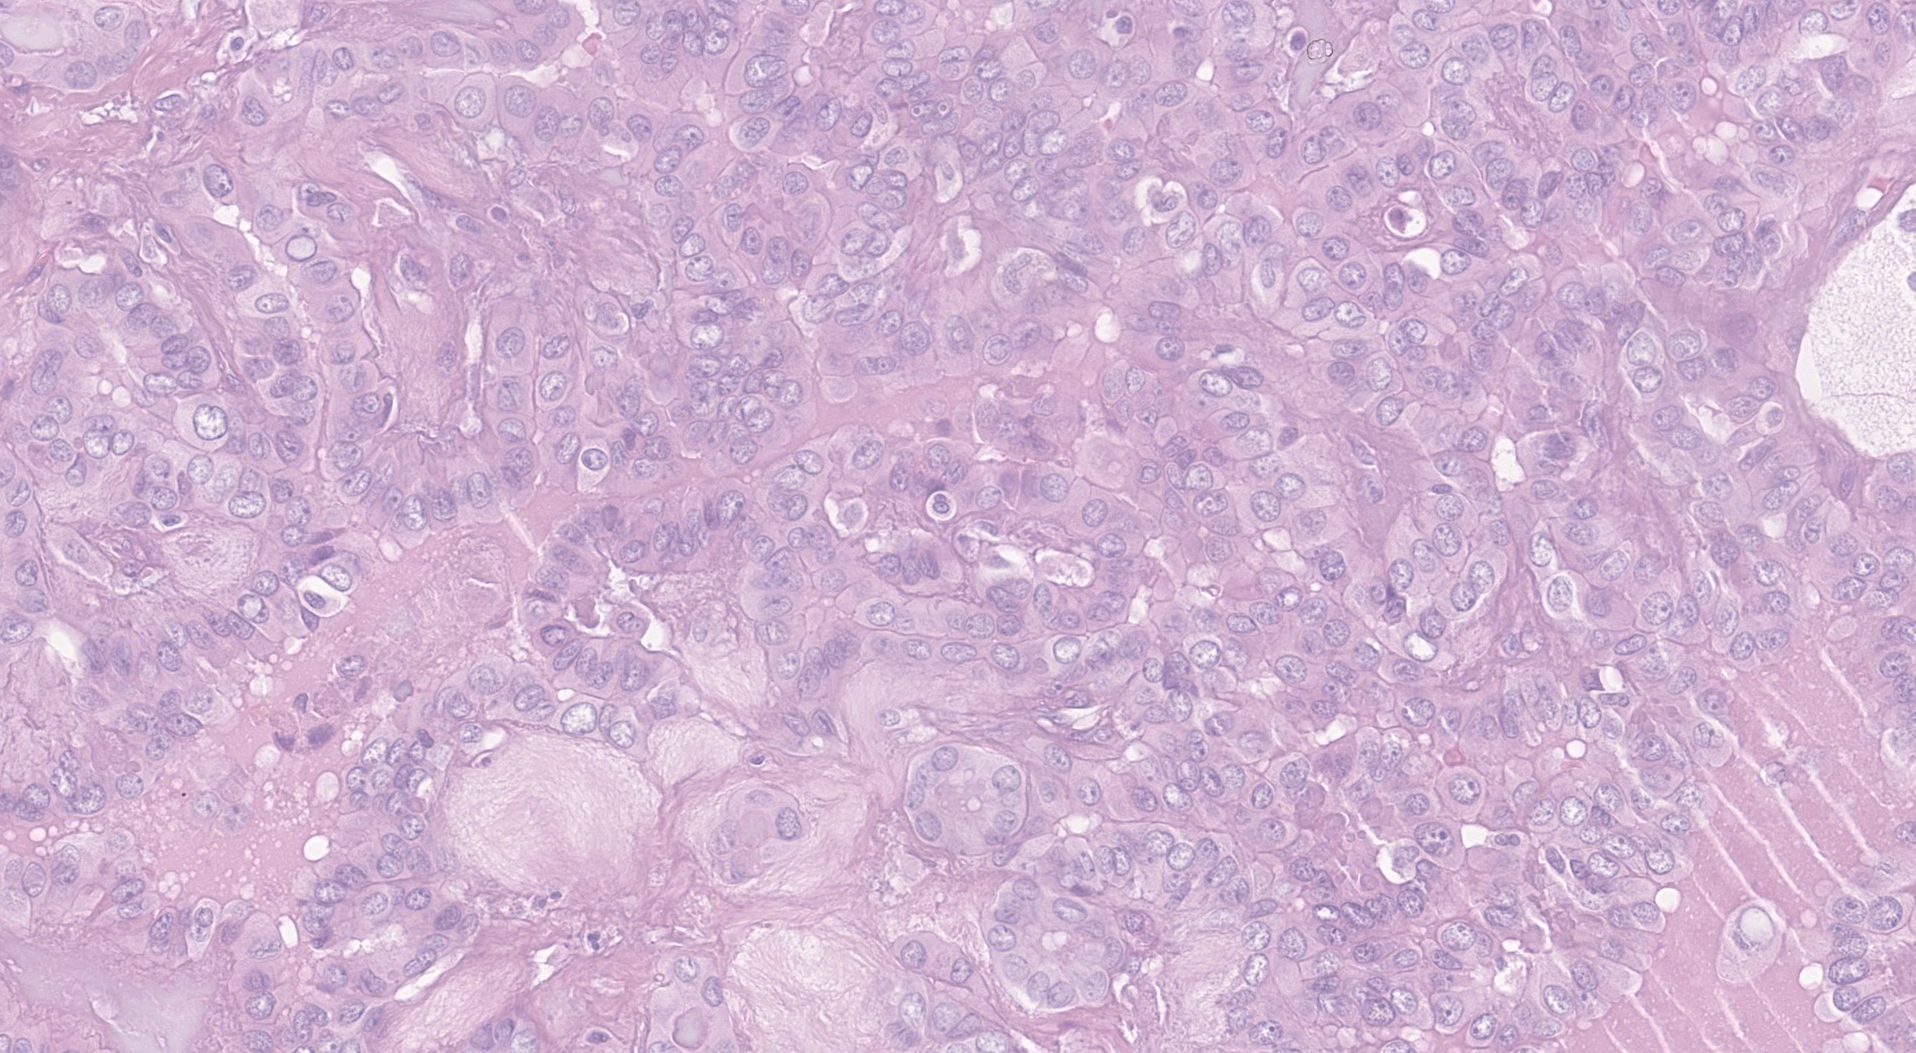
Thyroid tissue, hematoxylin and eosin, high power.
The findings are consistent with papillary carcinoma of the thyroid.